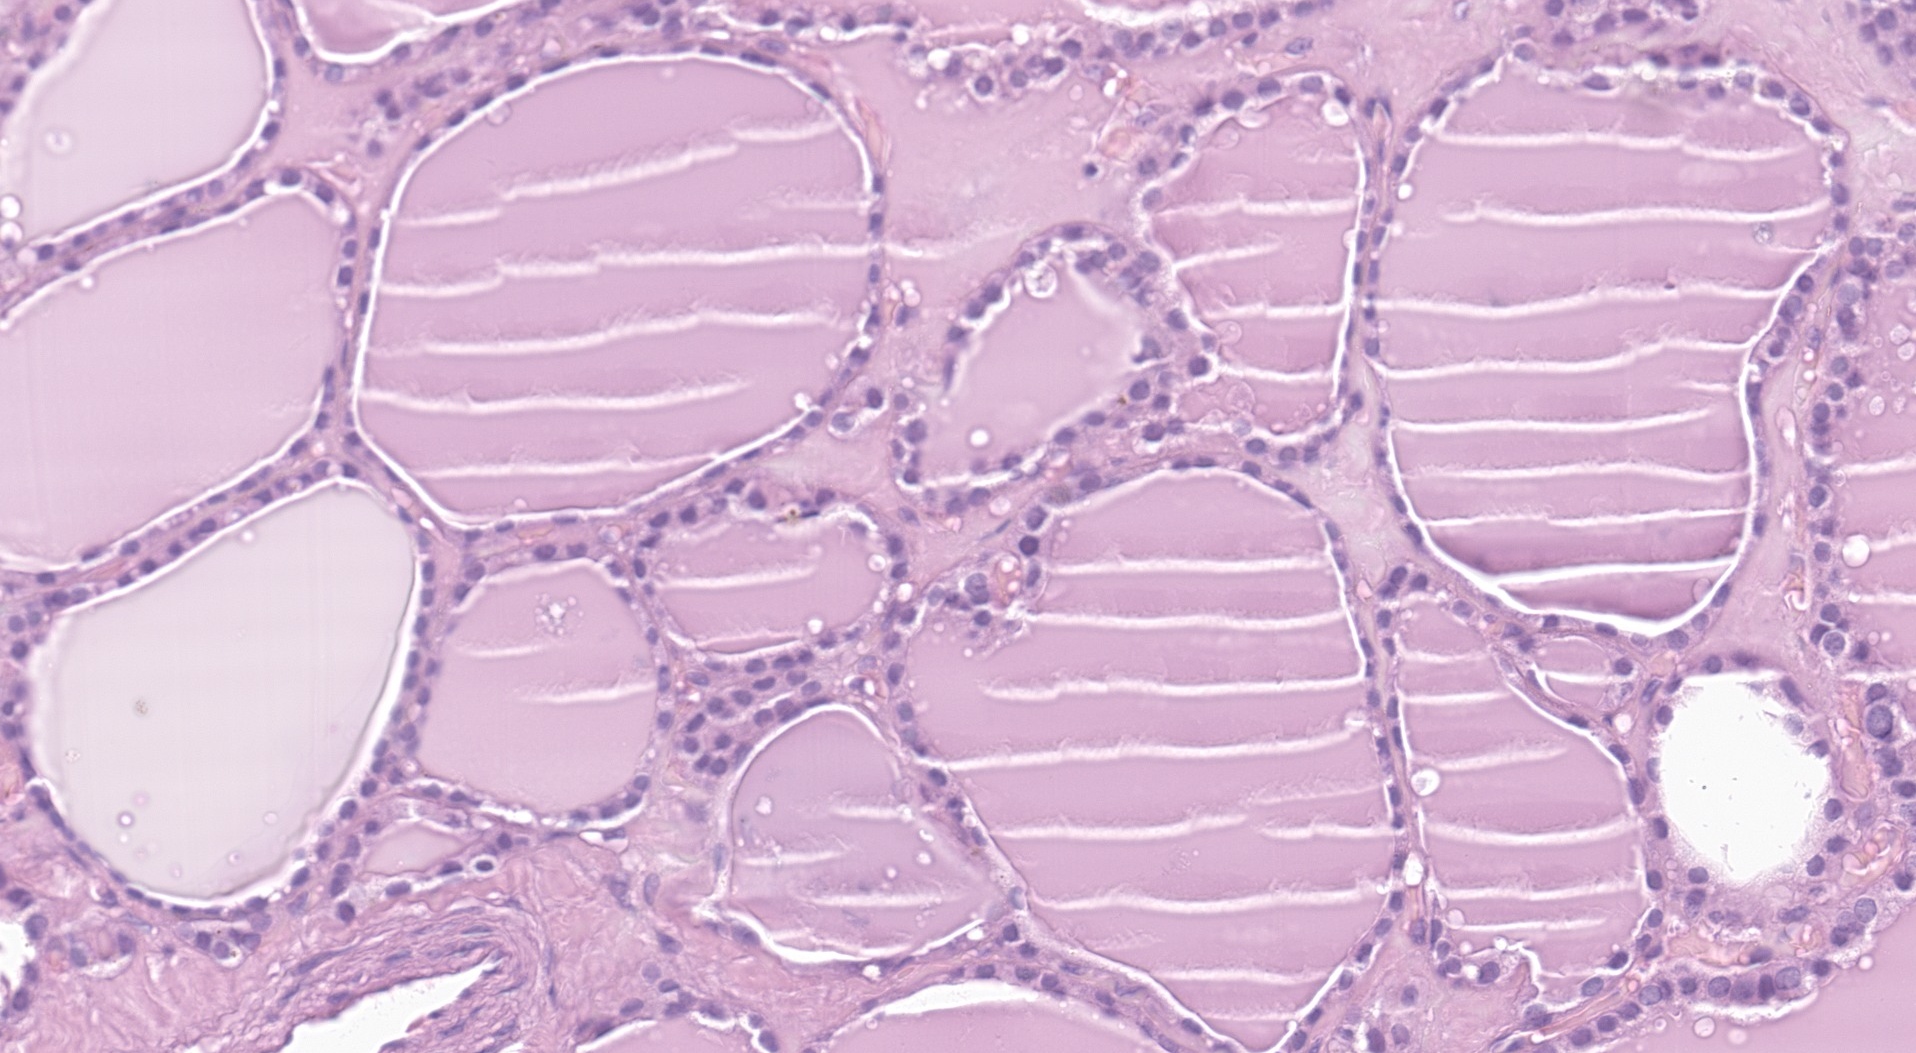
H&E section of a thyroid gland.
Microscopy: thyroid tissue without features of papillary carcinoma.